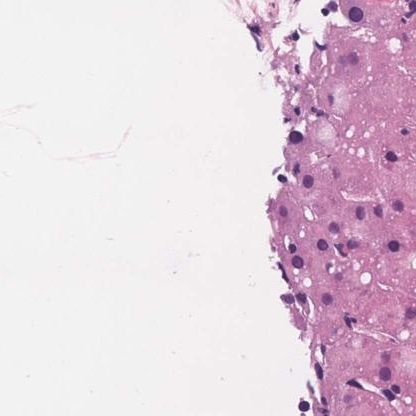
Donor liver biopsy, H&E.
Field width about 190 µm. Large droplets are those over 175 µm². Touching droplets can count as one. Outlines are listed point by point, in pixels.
Fat droplets take up about 1.9% of the tissue in this field, only small droplets, about 25 in all.